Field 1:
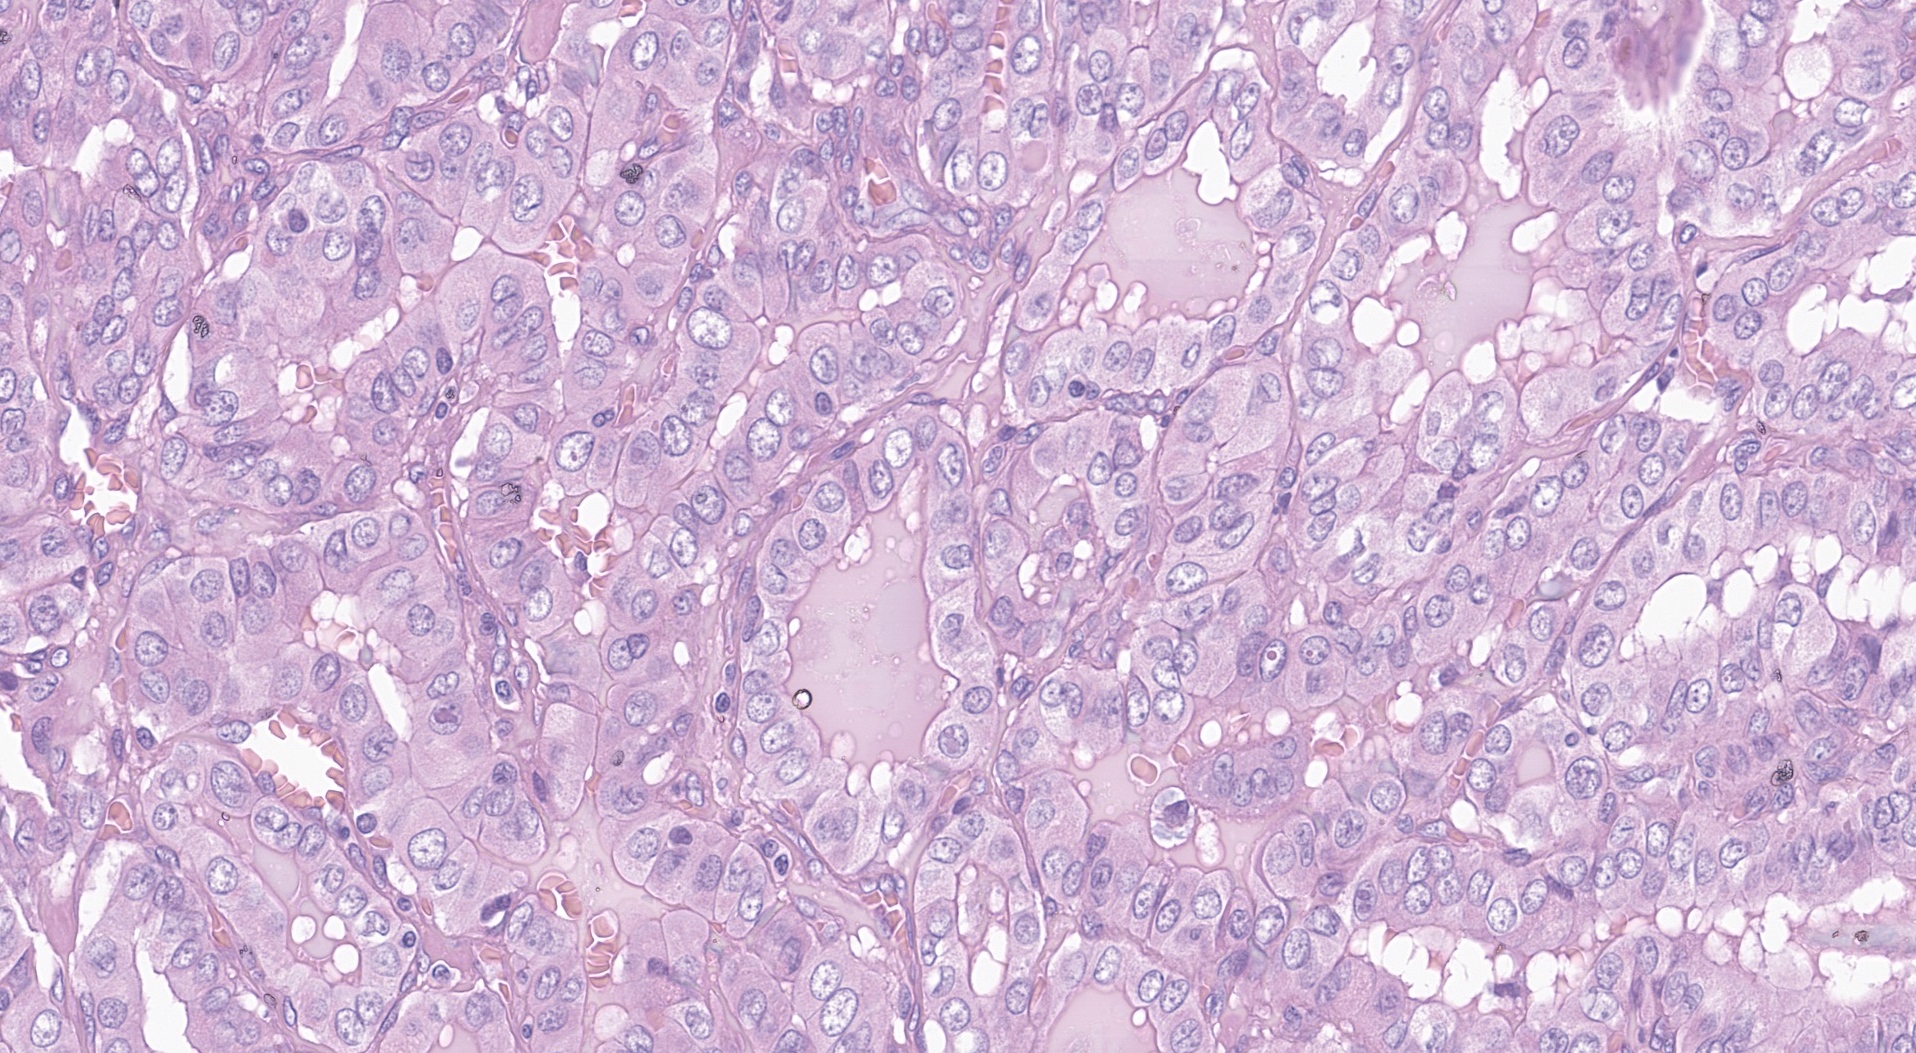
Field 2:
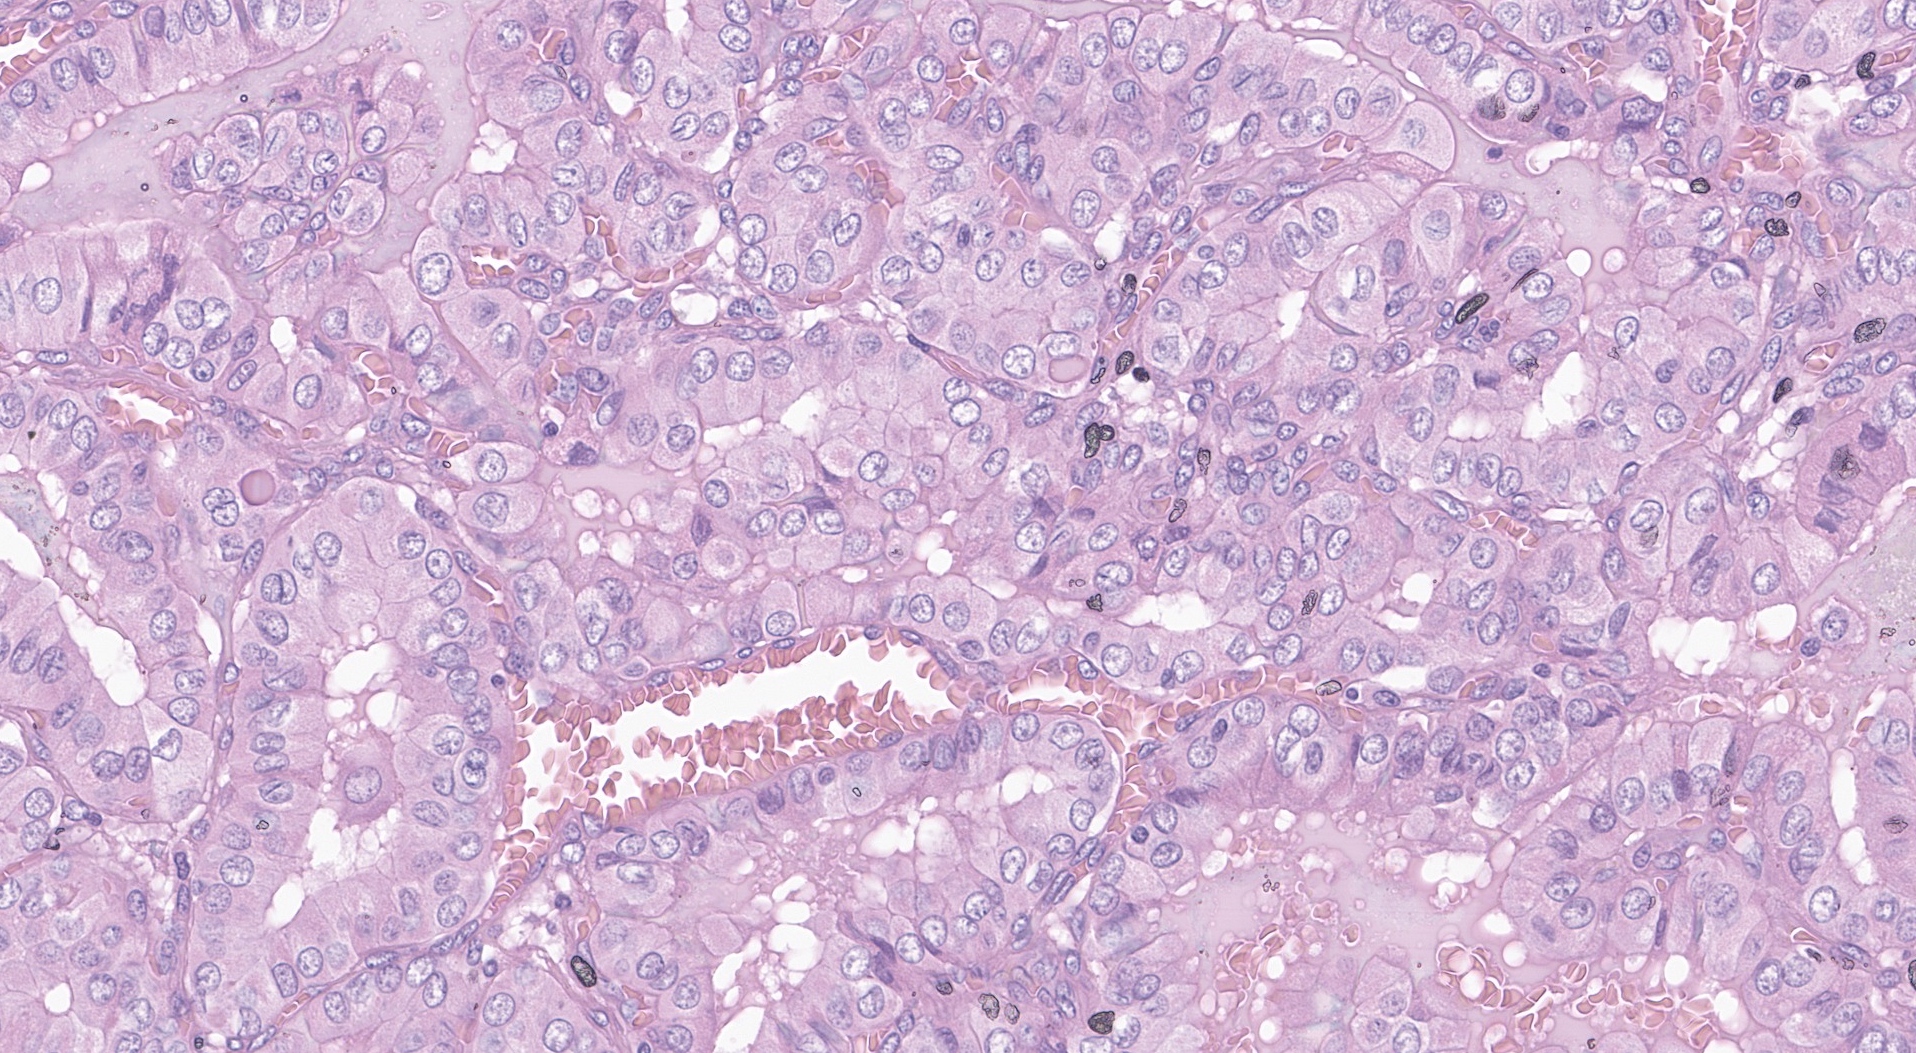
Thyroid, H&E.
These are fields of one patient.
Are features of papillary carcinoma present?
Yes. The findings are consistent with papillary carcinoma of the thyroid.